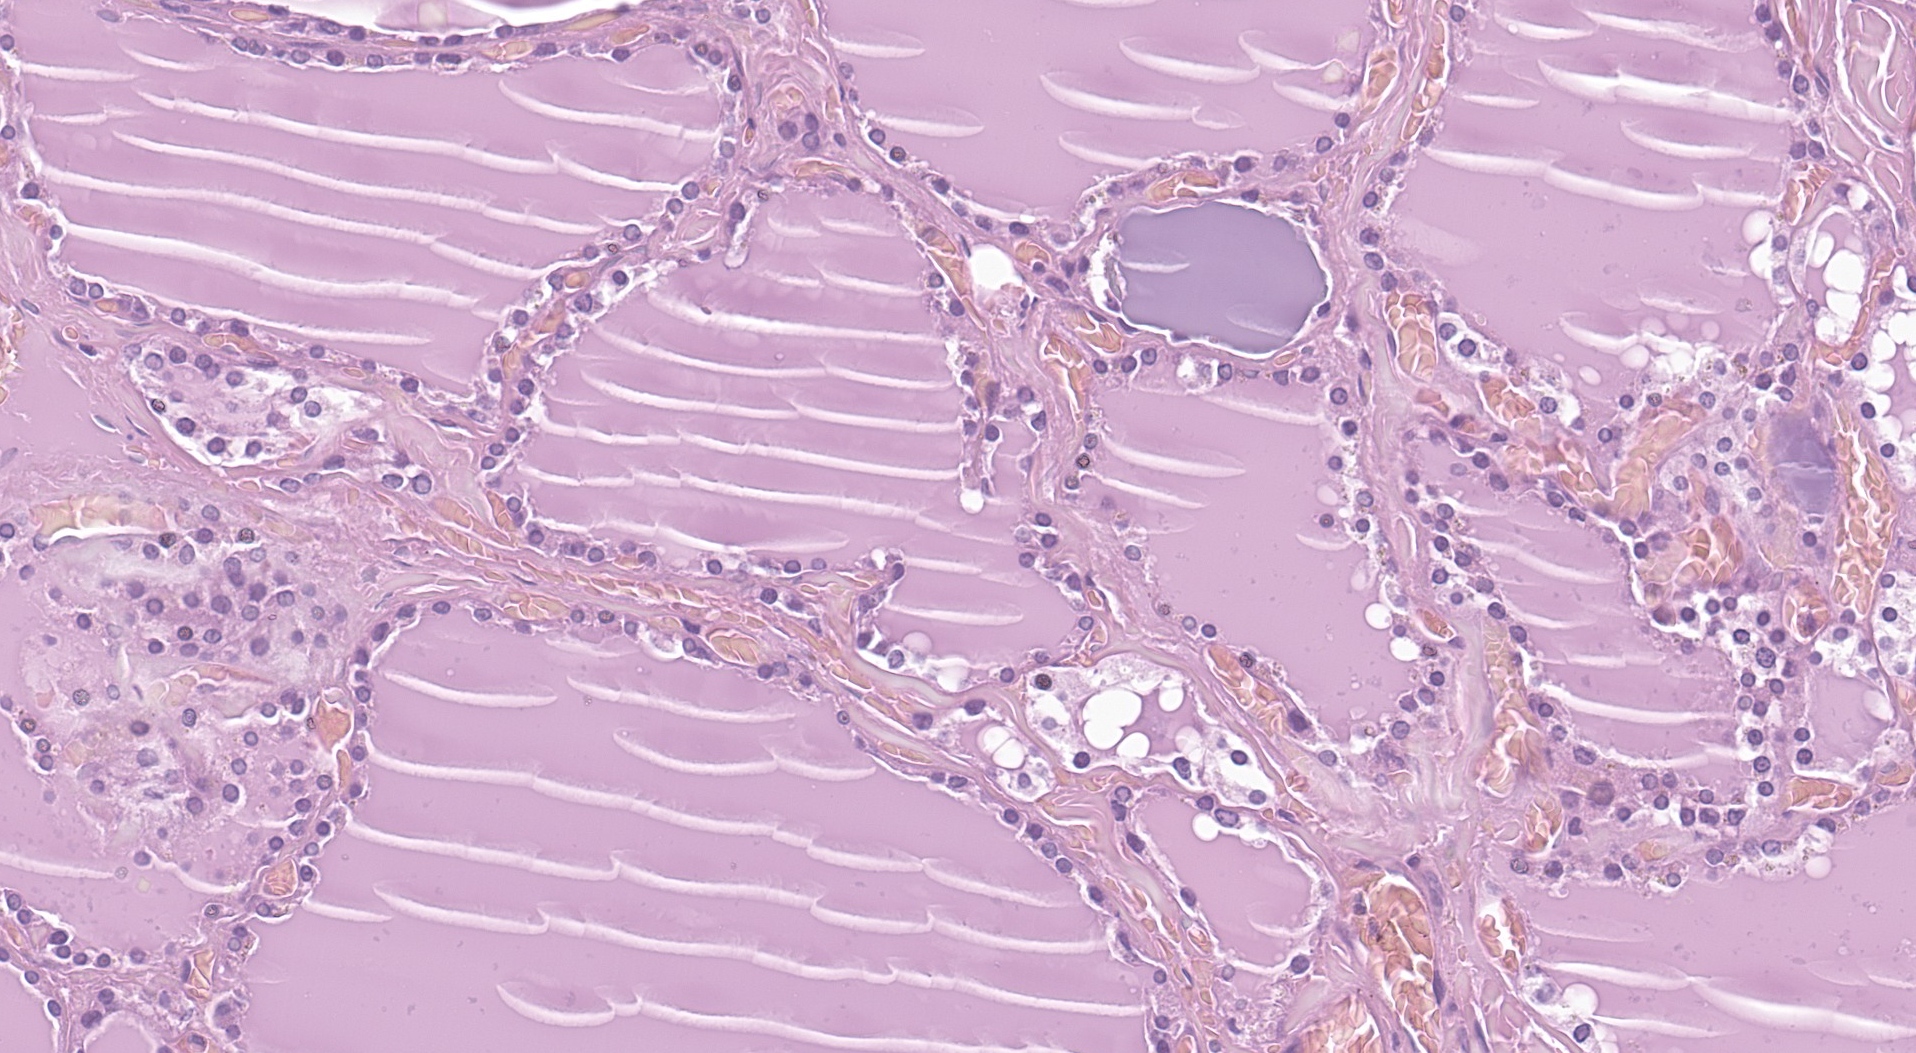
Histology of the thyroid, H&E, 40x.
This thyroid tissue does not look like papillary carcinoma.